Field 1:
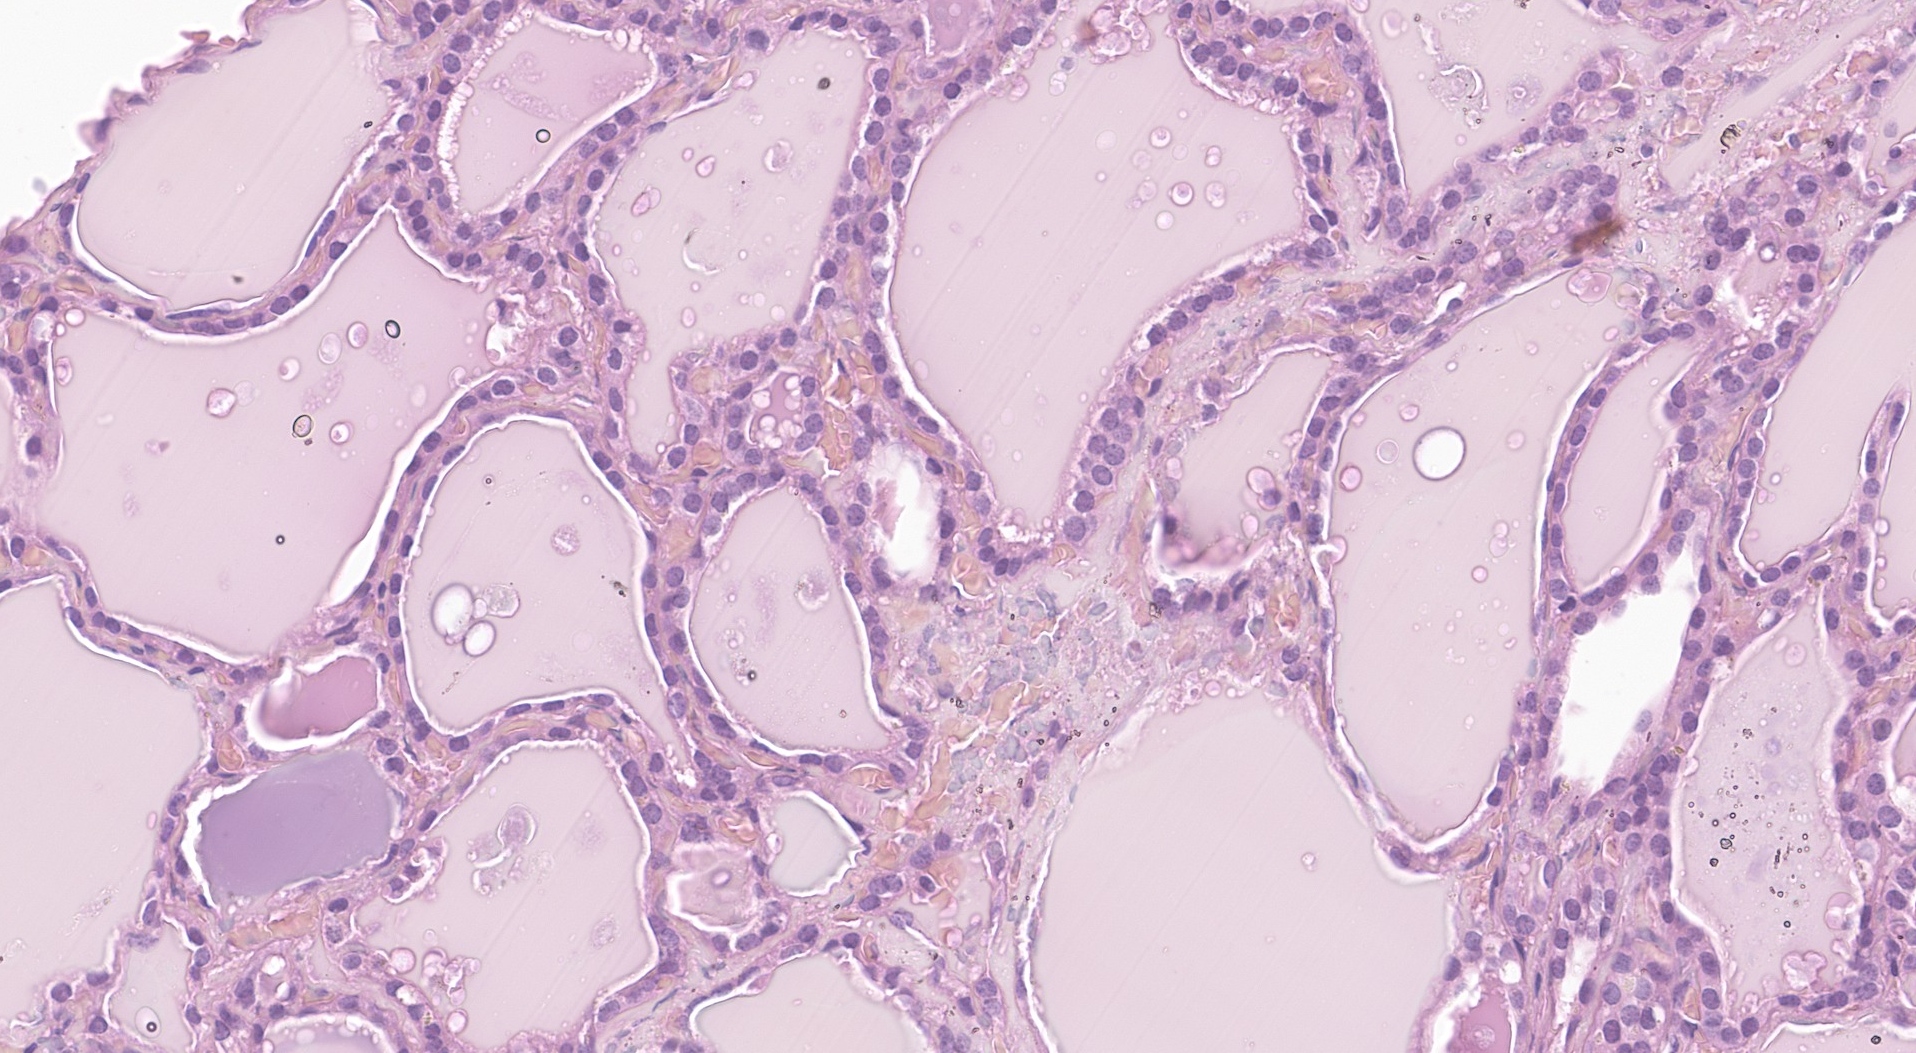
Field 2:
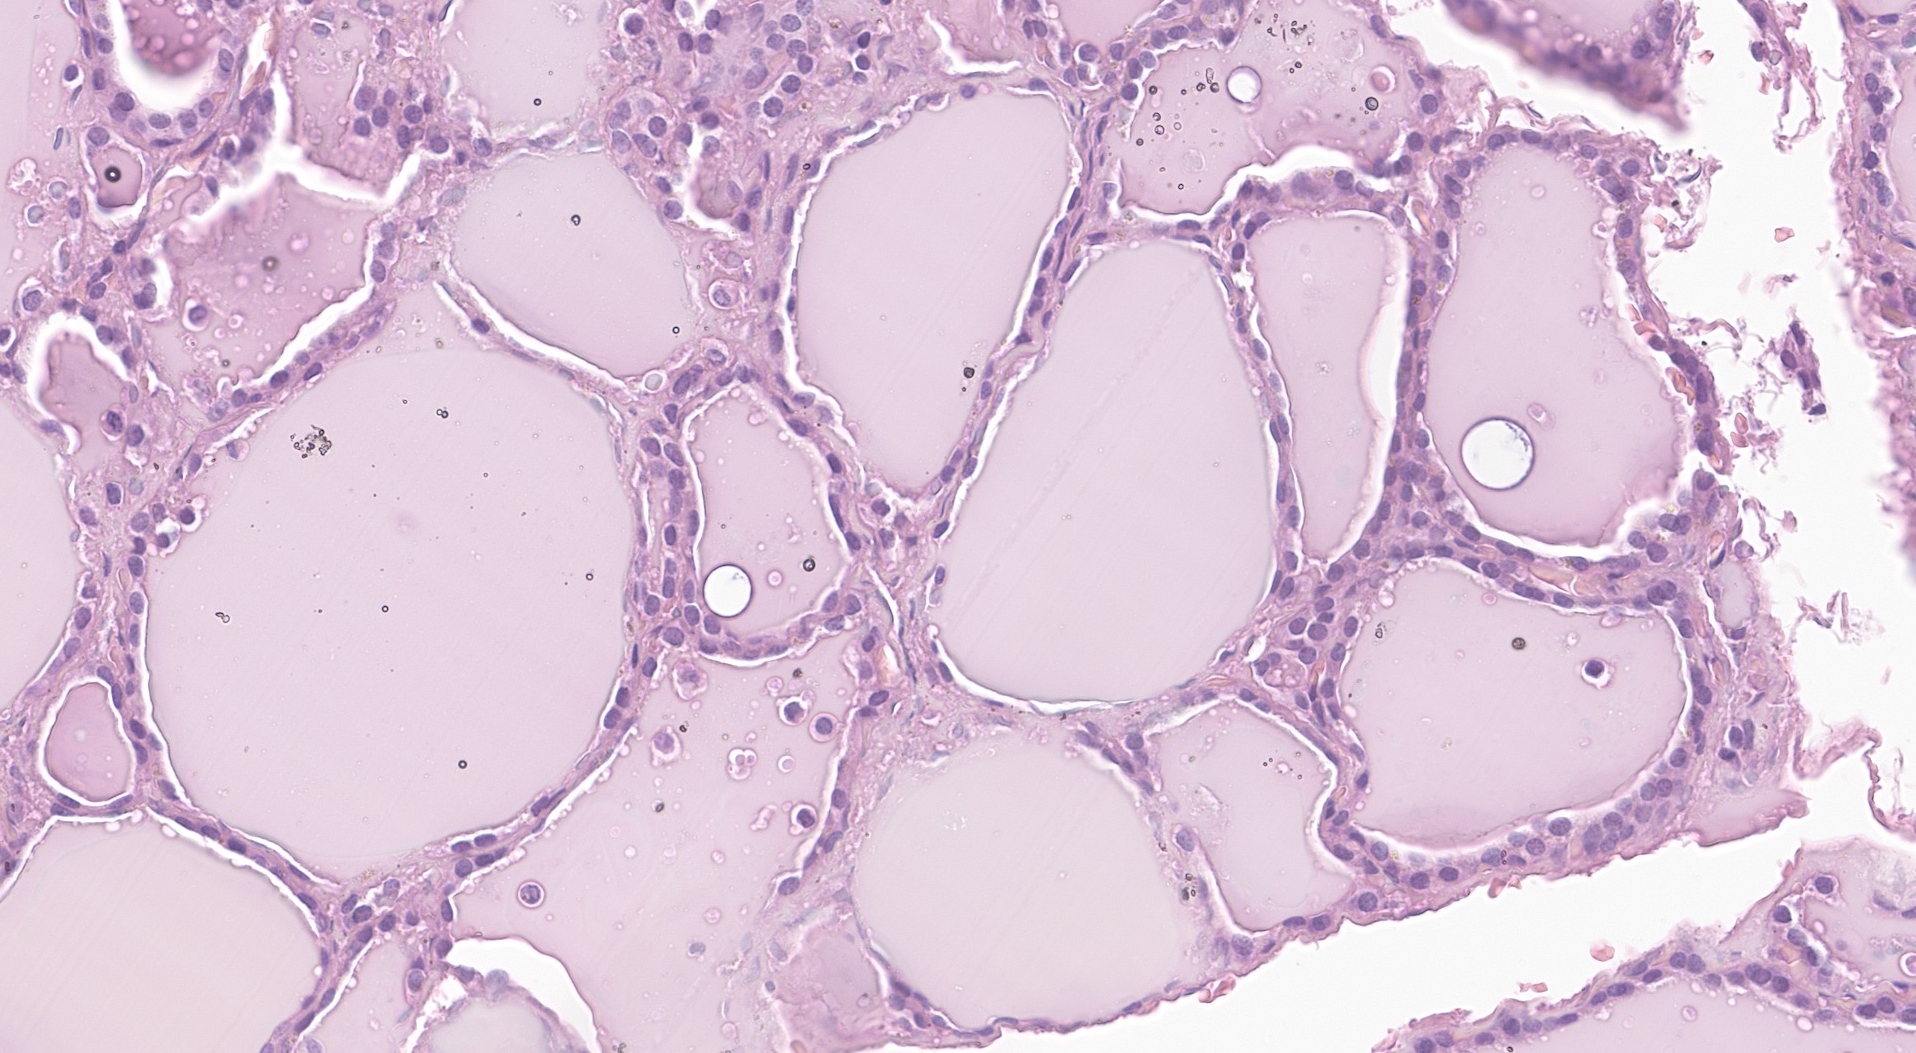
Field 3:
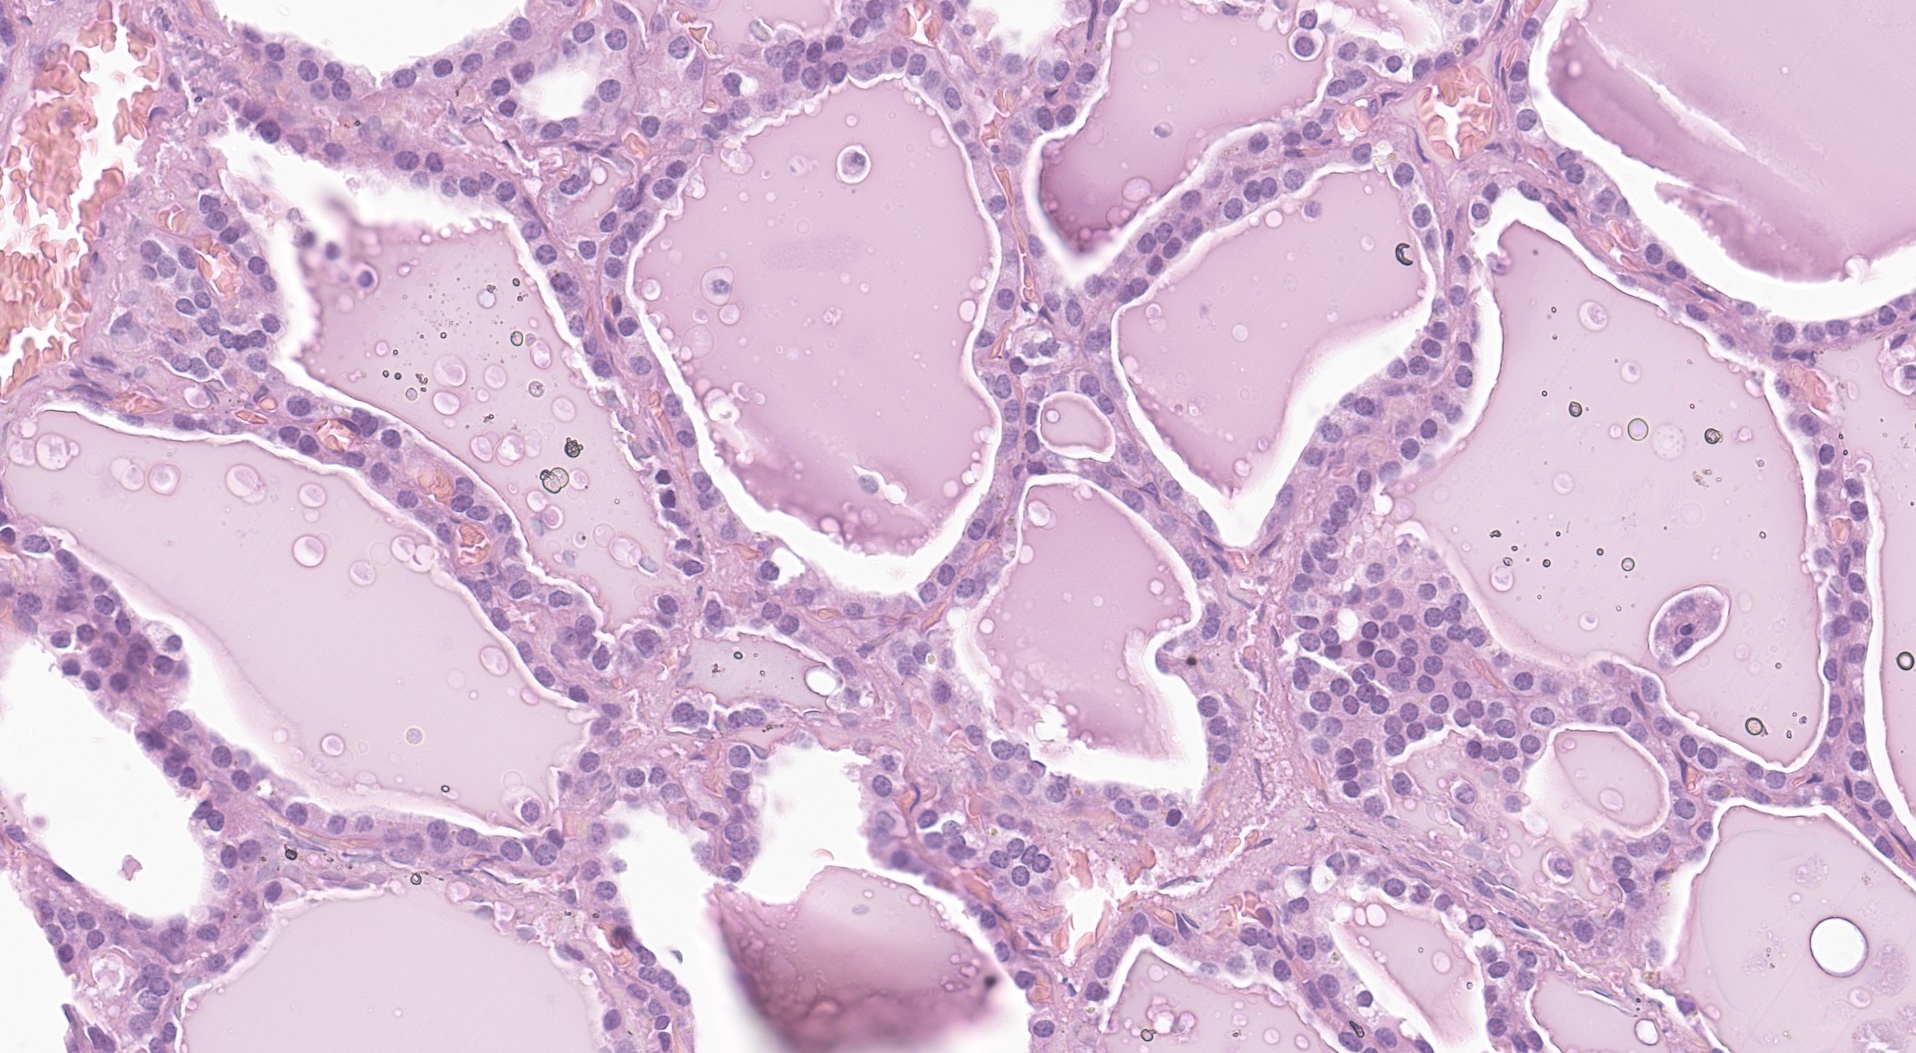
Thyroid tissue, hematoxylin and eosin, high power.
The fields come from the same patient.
Microscopy: thyroid tissue without features of papillary carcinoma.